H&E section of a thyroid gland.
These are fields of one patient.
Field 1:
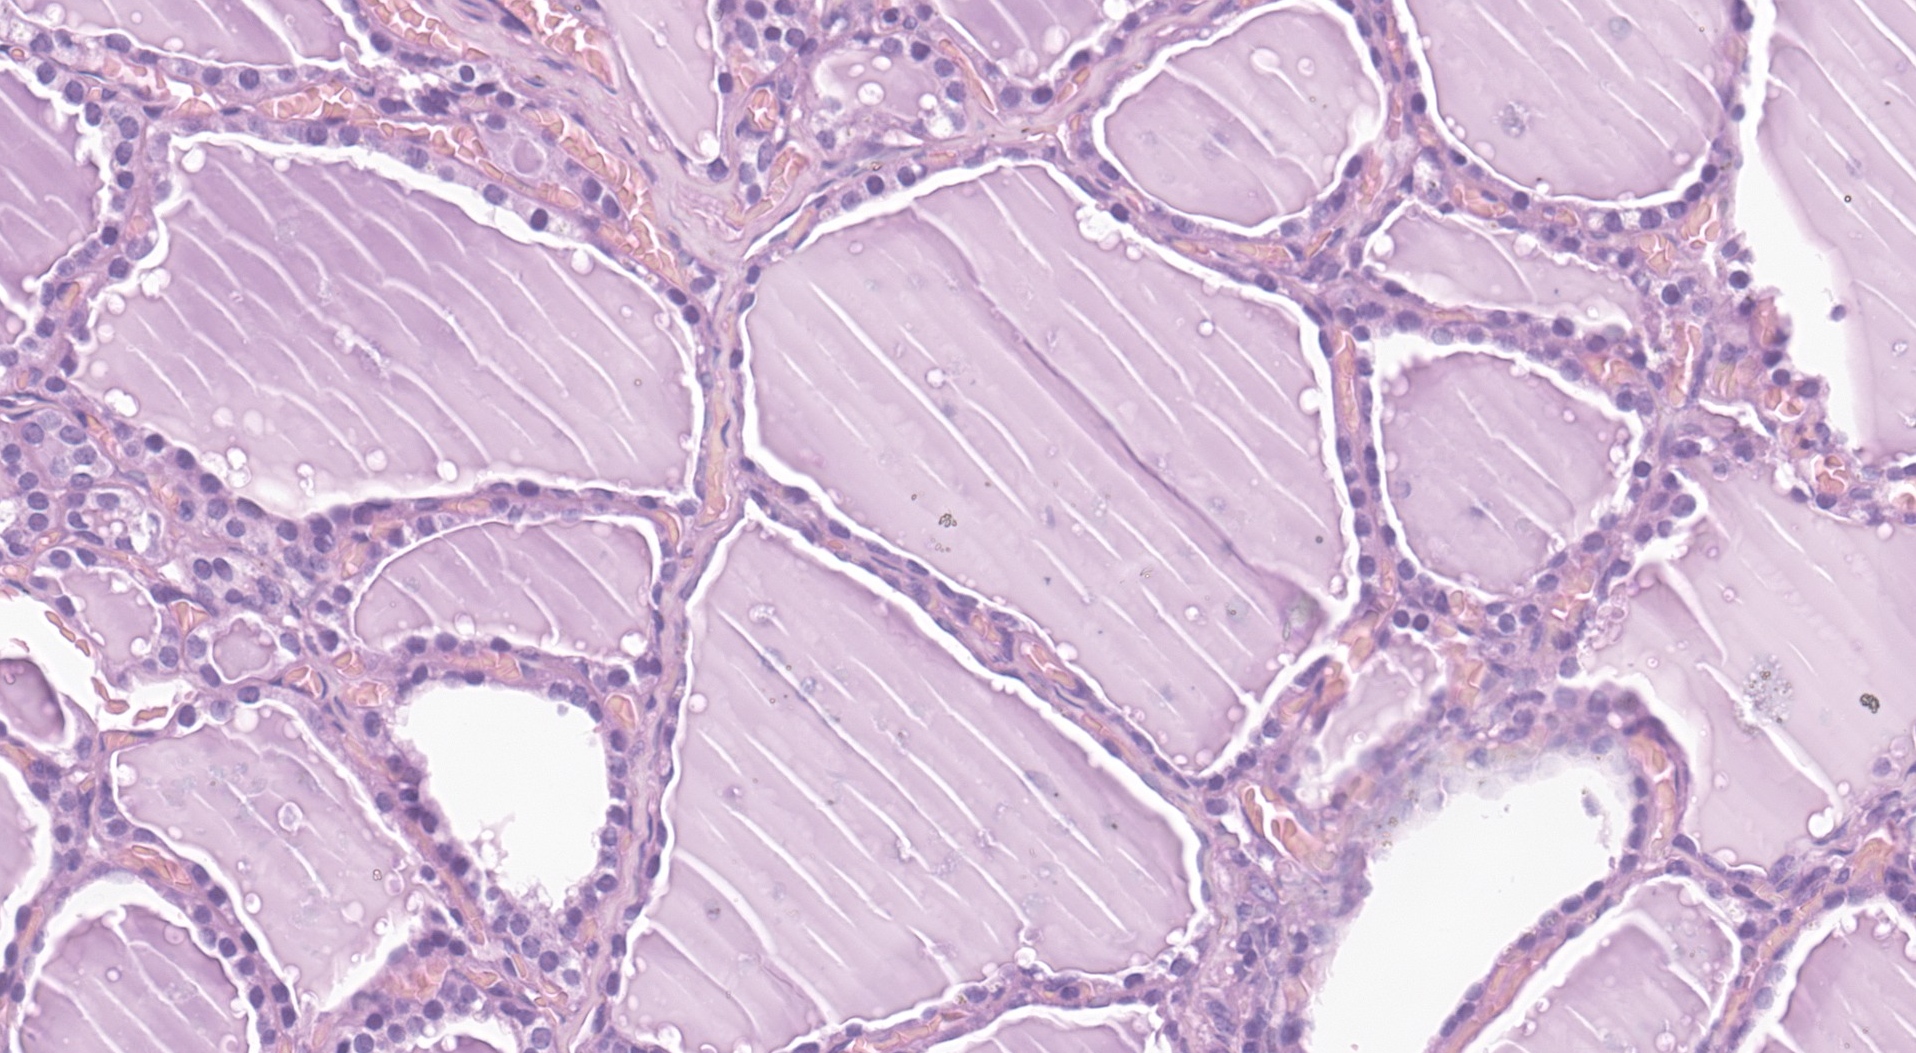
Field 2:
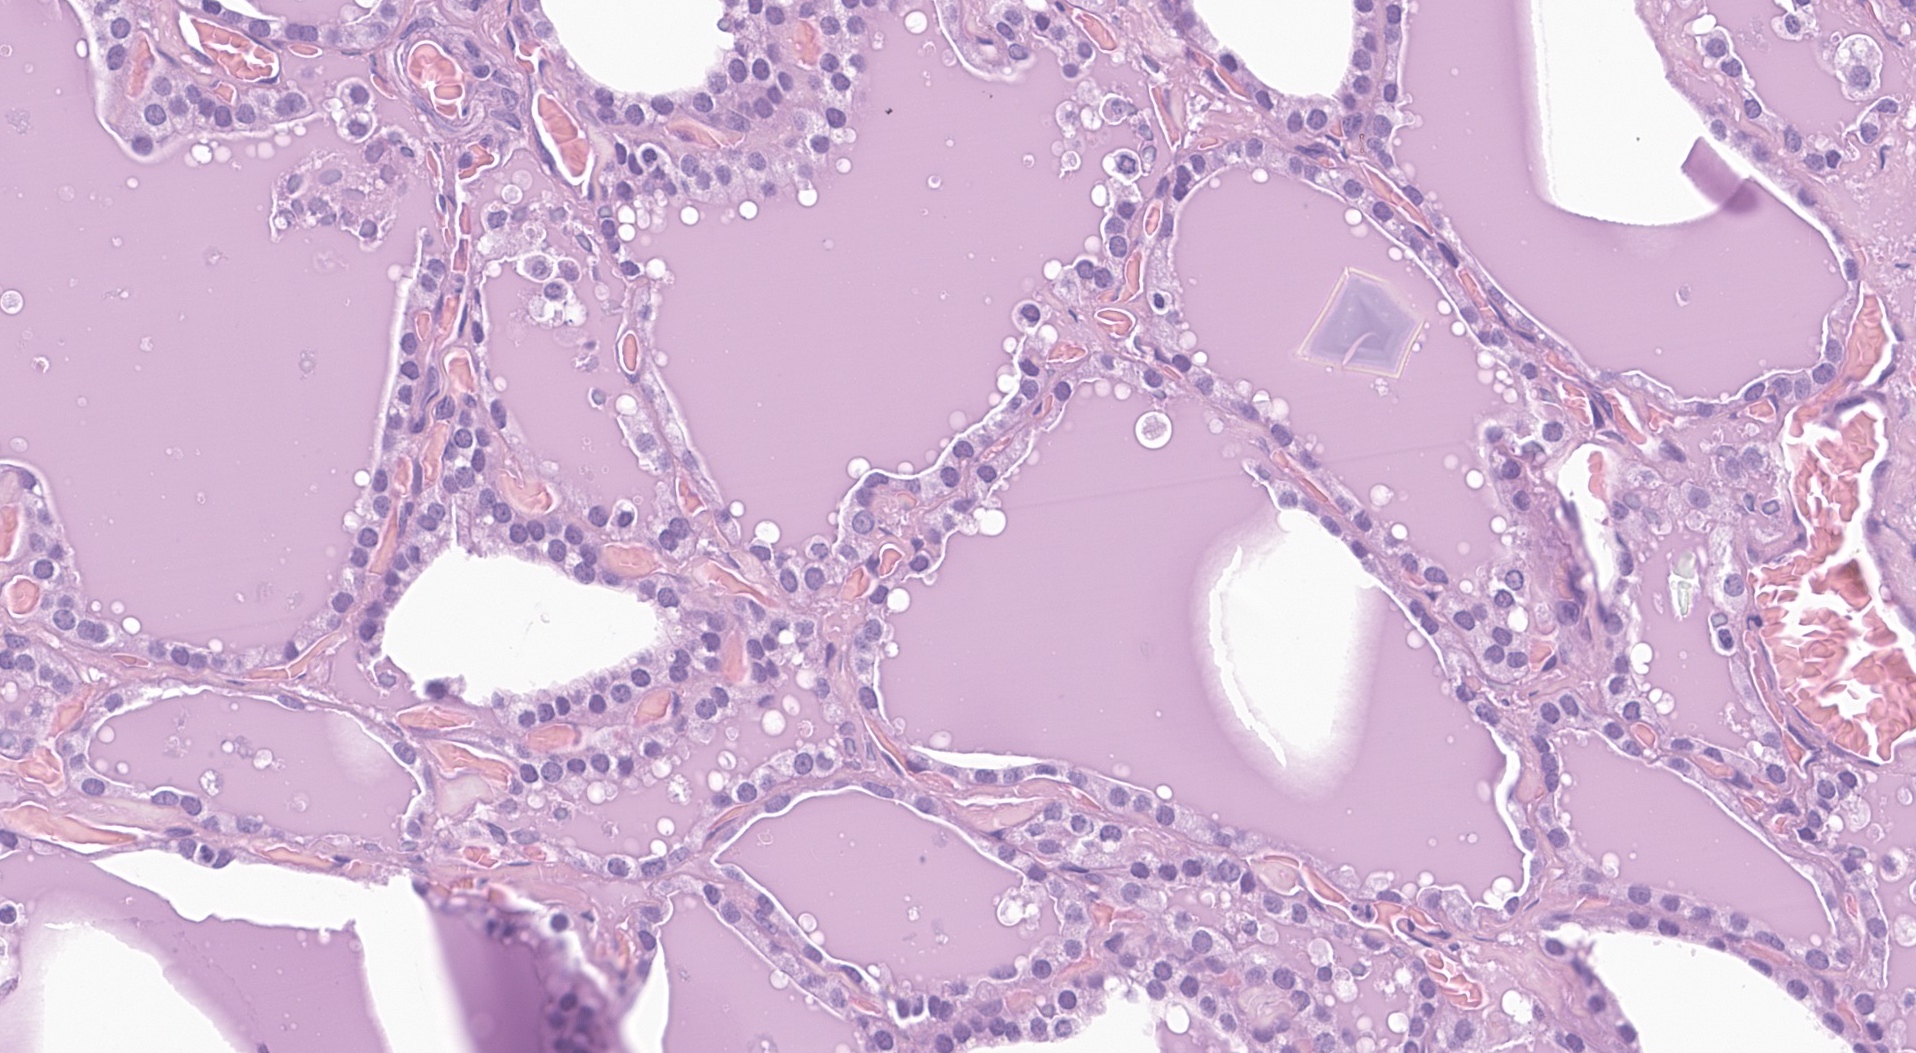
Findings: no sign of papillary carcinoma.